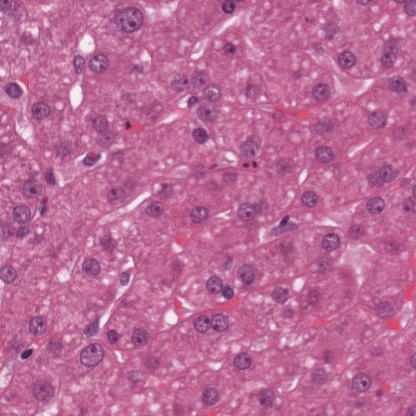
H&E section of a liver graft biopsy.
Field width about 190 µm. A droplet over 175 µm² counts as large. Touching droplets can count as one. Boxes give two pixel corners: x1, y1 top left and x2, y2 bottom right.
Fat droplets take up about 1% of the tissue in this field, only small droplets, about 25 in all.